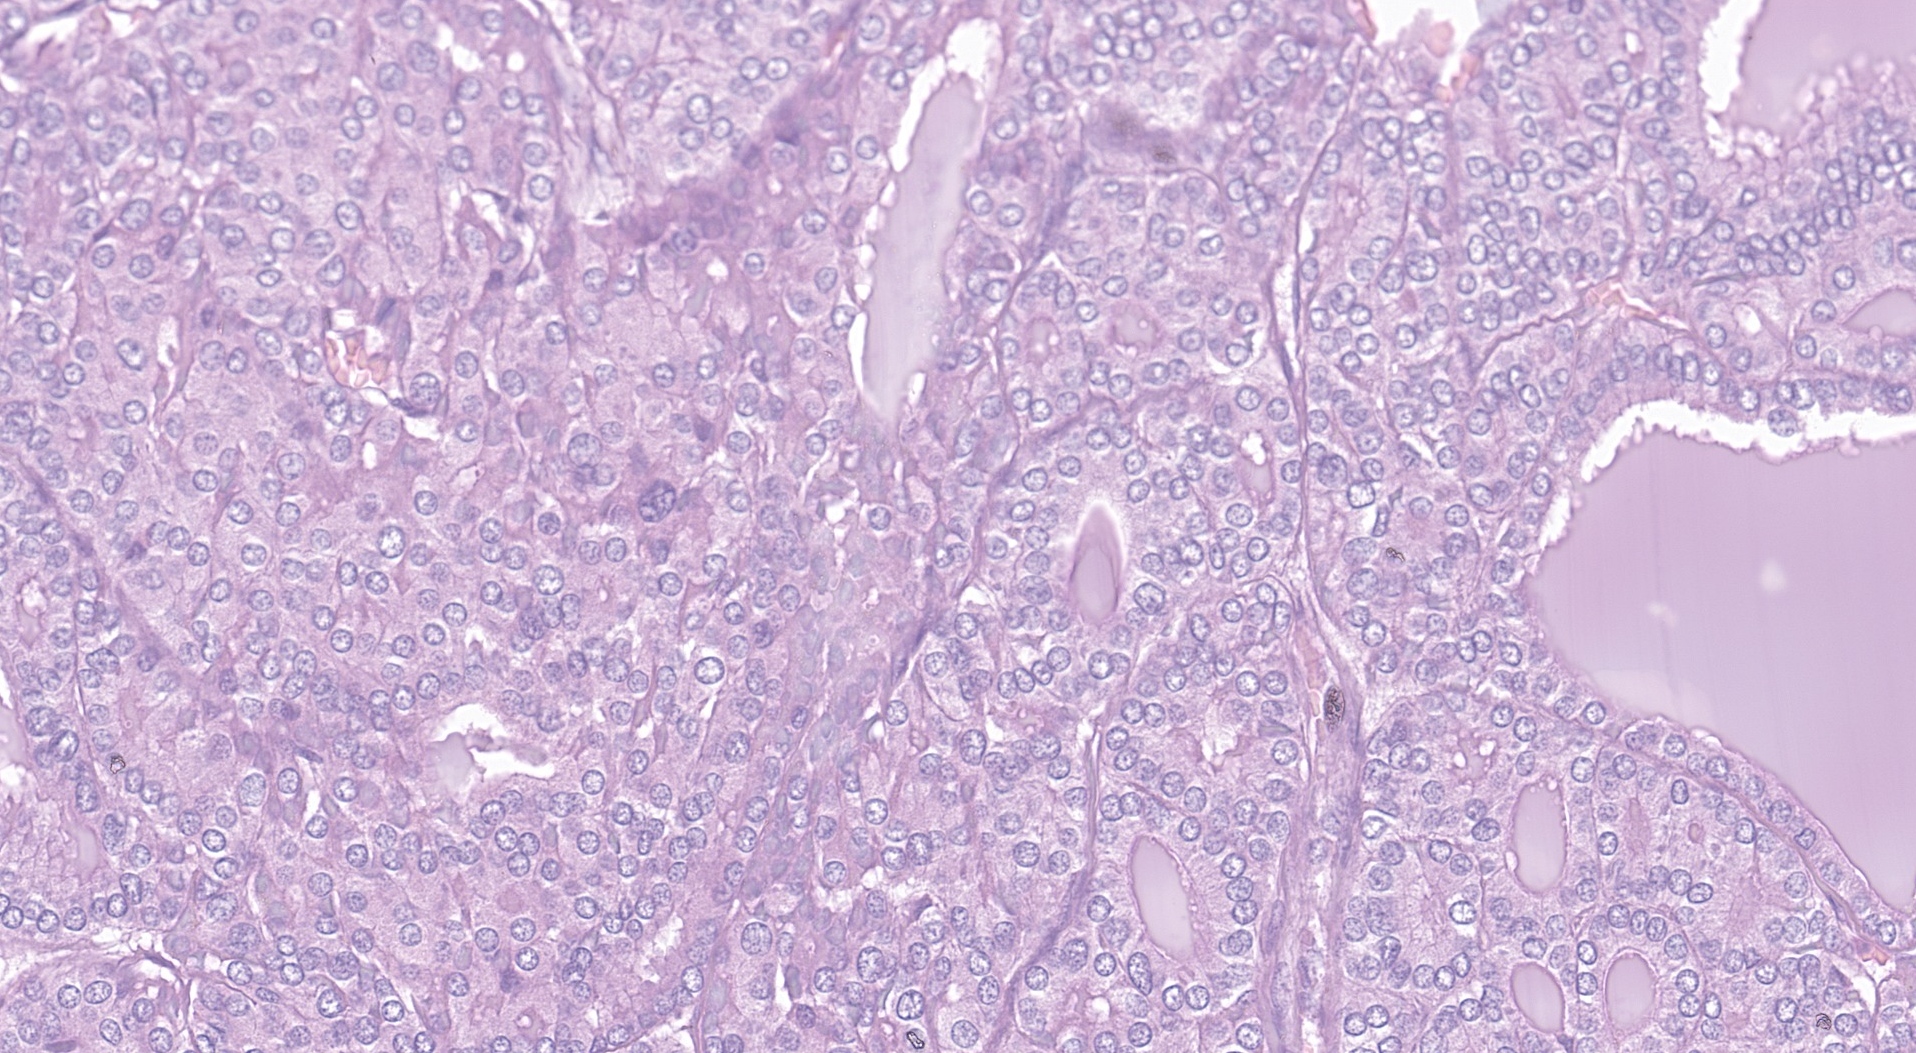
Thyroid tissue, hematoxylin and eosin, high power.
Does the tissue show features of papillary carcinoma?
Yes. The tissue shows features of papillary thyroid carcinoma.